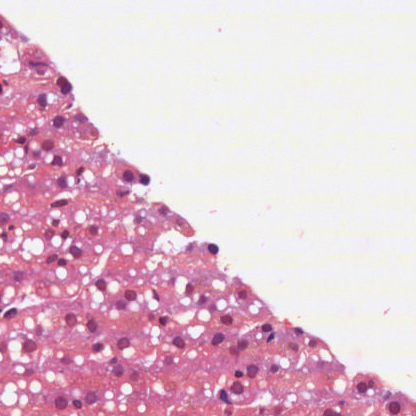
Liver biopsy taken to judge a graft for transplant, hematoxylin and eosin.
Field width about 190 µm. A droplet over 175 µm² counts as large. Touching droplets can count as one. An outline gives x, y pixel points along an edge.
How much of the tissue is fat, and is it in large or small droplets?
About 6%.
Only small droplets, about 80 in all.